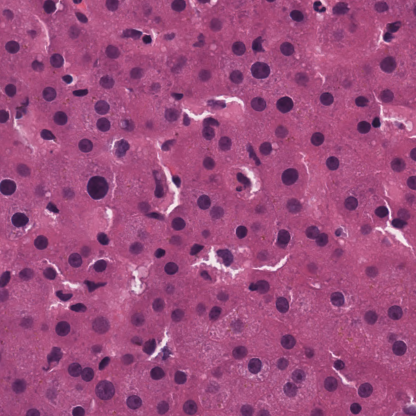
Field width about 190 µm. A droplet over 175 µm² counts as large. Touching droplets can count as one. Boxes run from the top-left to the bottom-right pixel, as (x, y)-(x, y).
H&E section of a liver graft biopsy.
No fat droplets are marked in this field.